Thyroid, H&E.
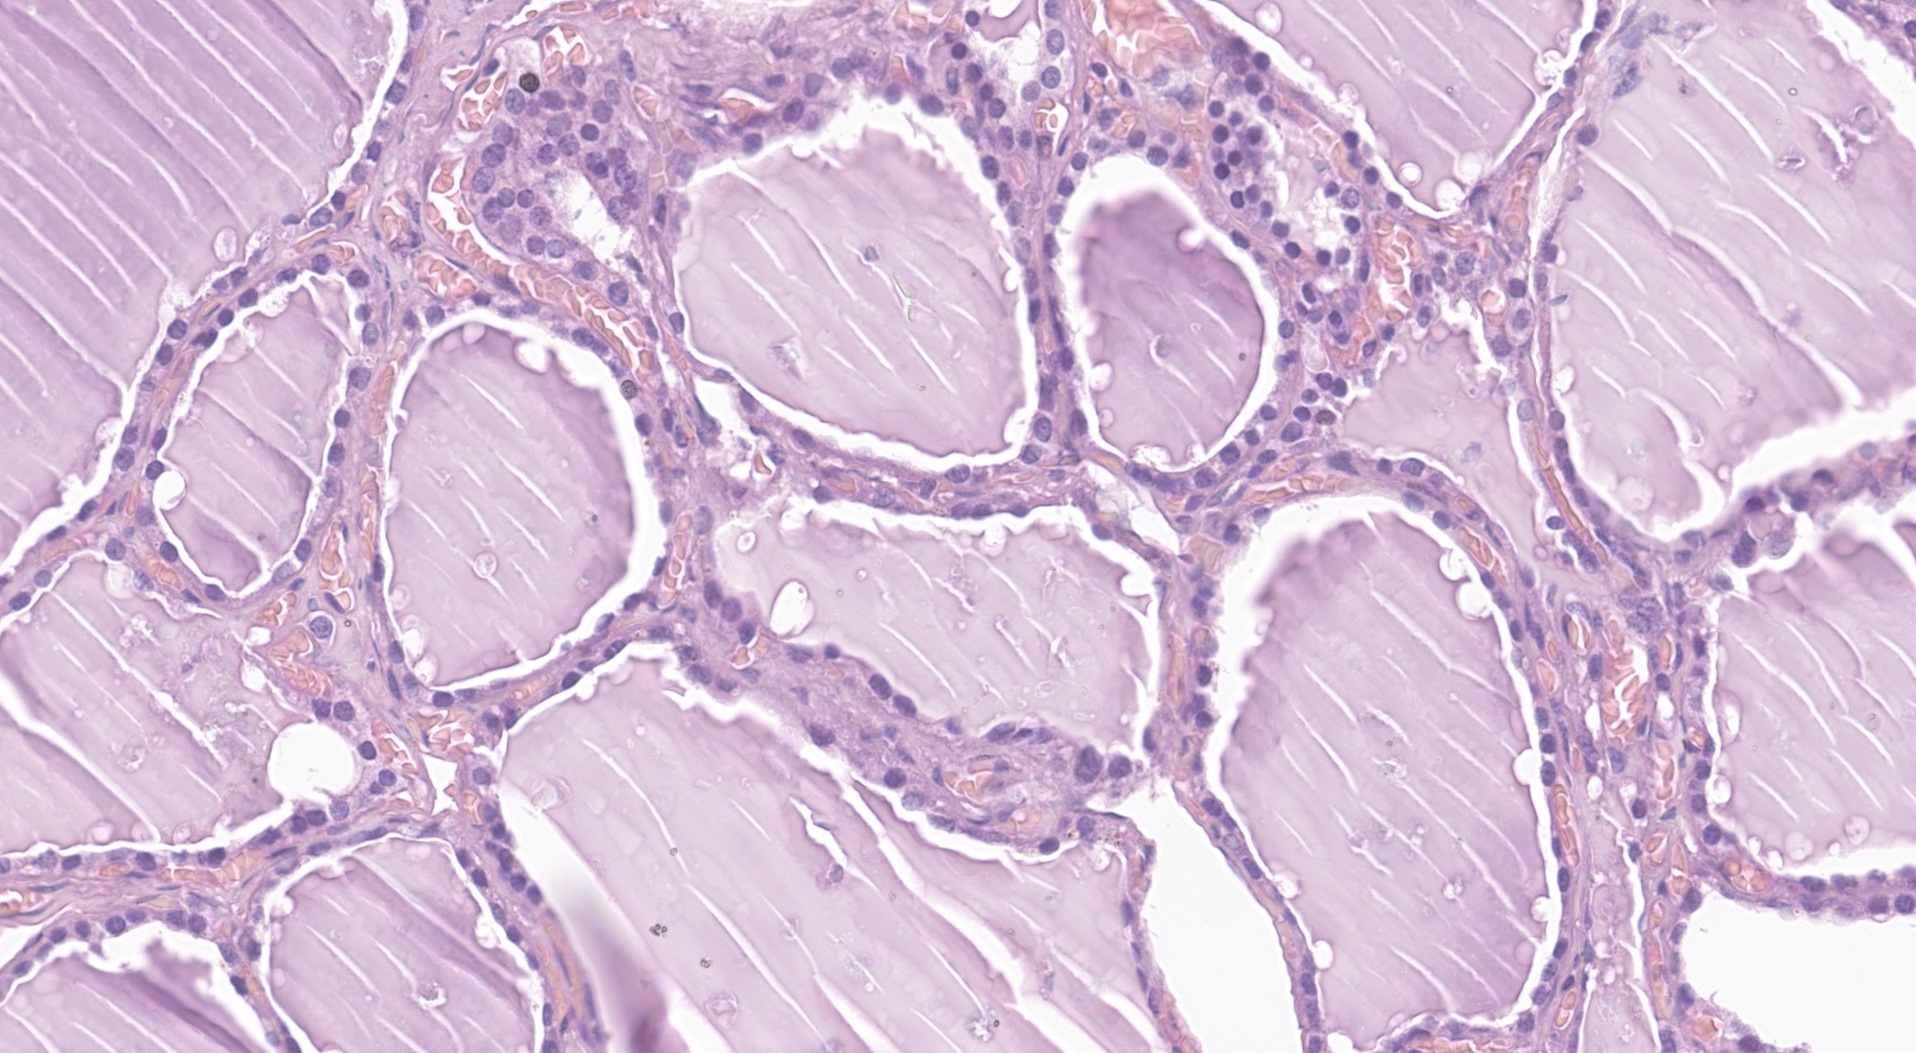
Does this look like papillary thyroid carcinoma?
No. This thyroid tissue does not look like papillary carcinoma.